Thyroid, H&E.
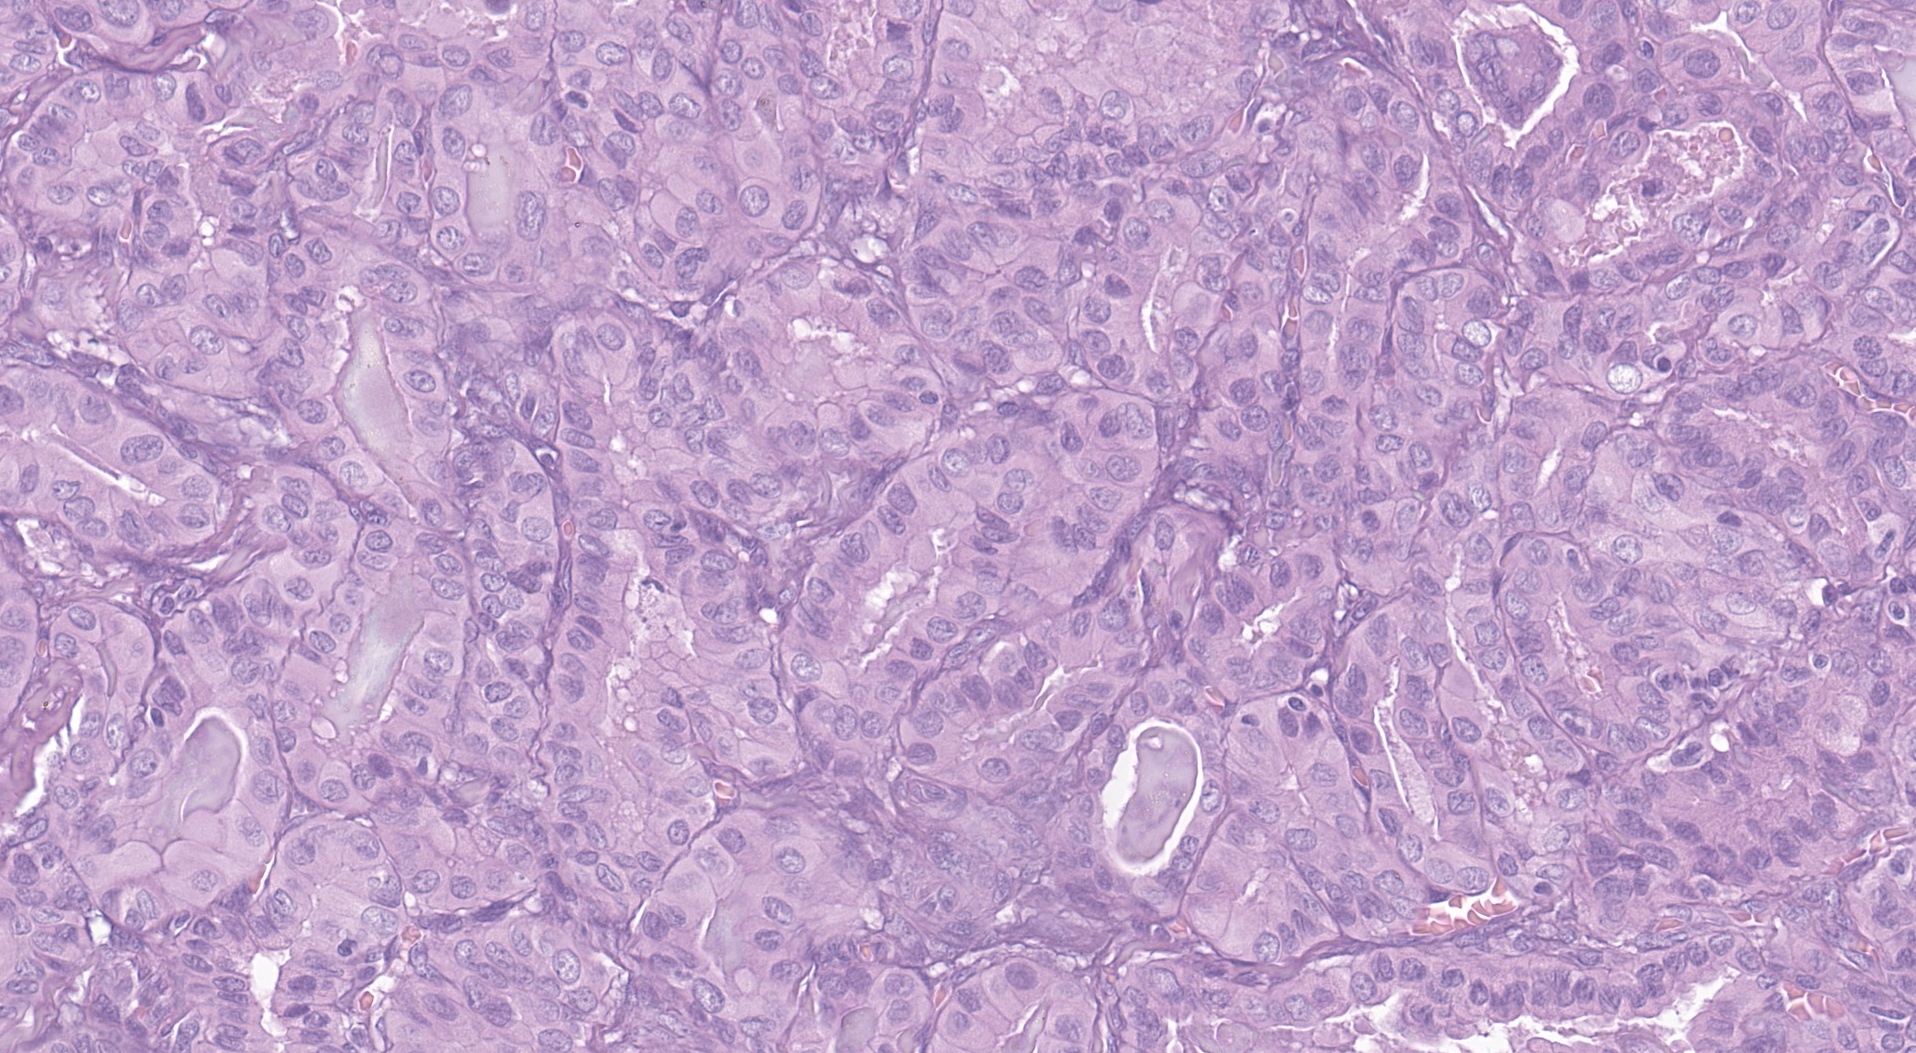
Impression: features of papillary thyroid carcinoma.